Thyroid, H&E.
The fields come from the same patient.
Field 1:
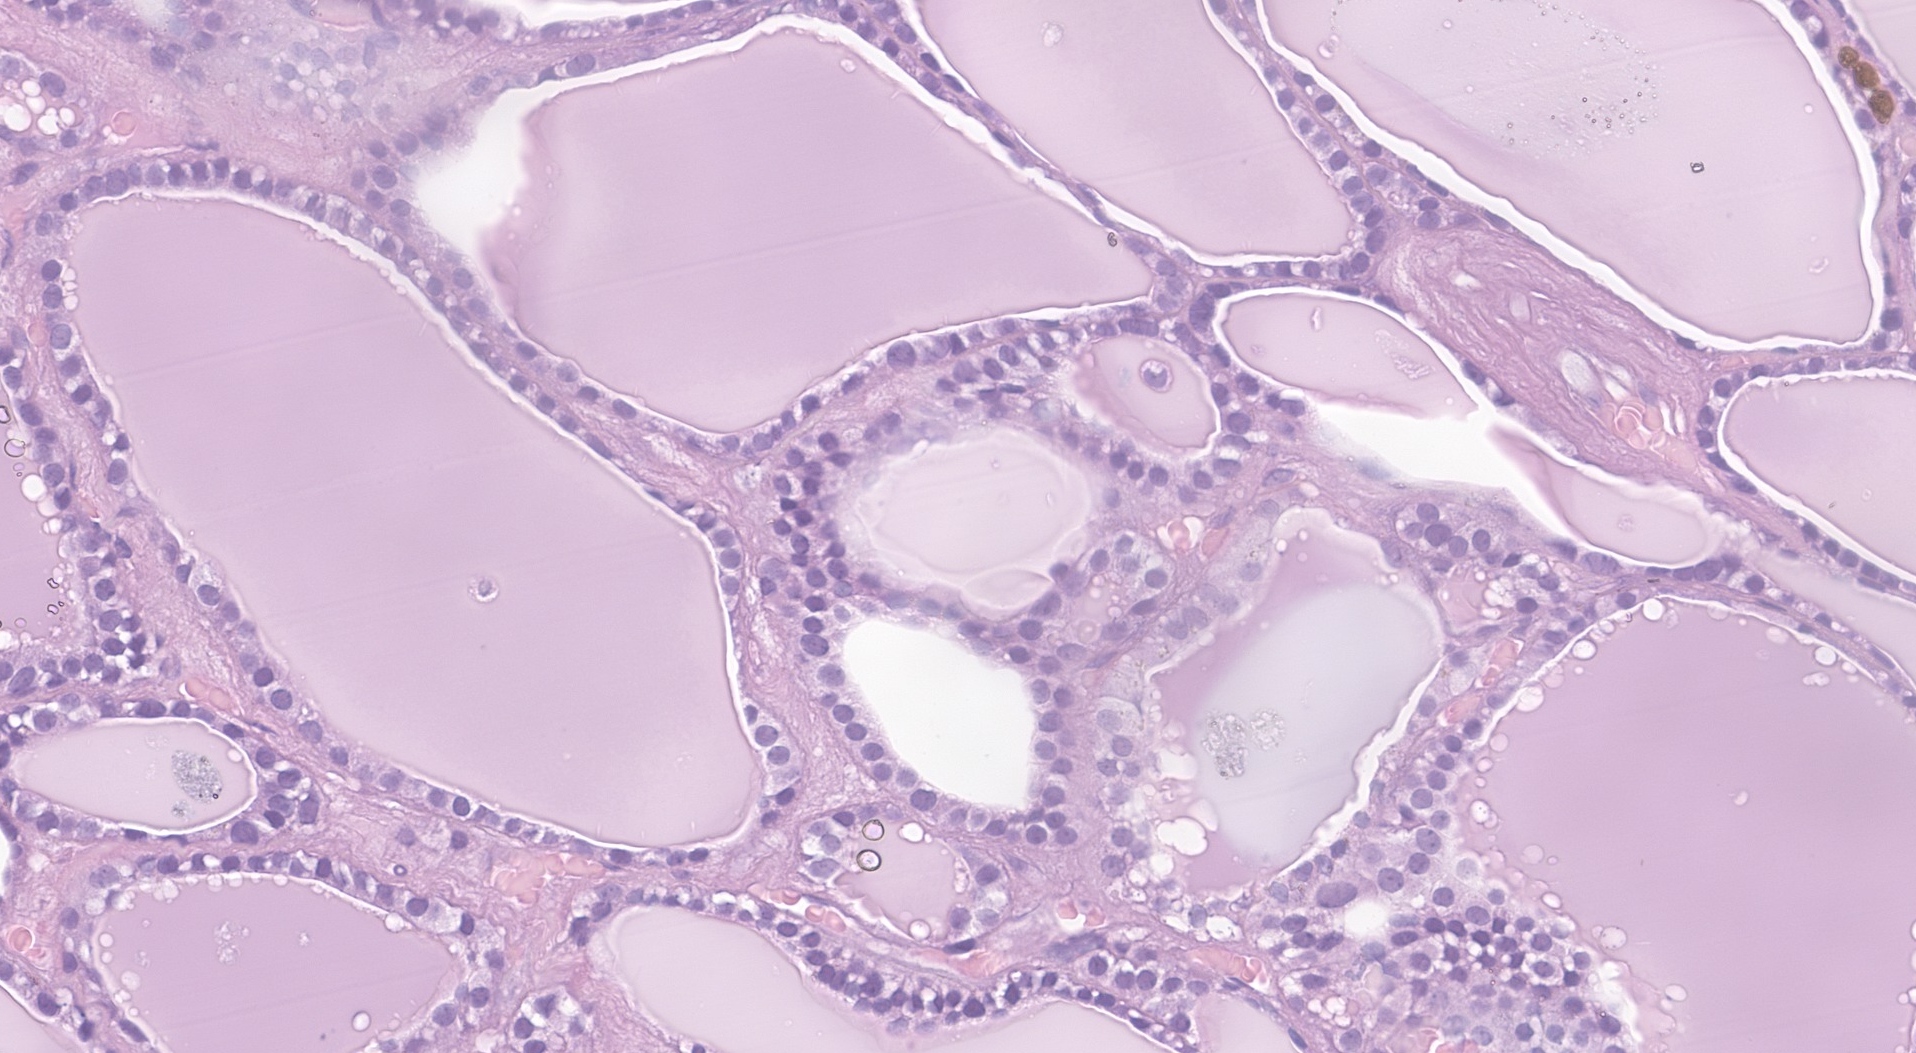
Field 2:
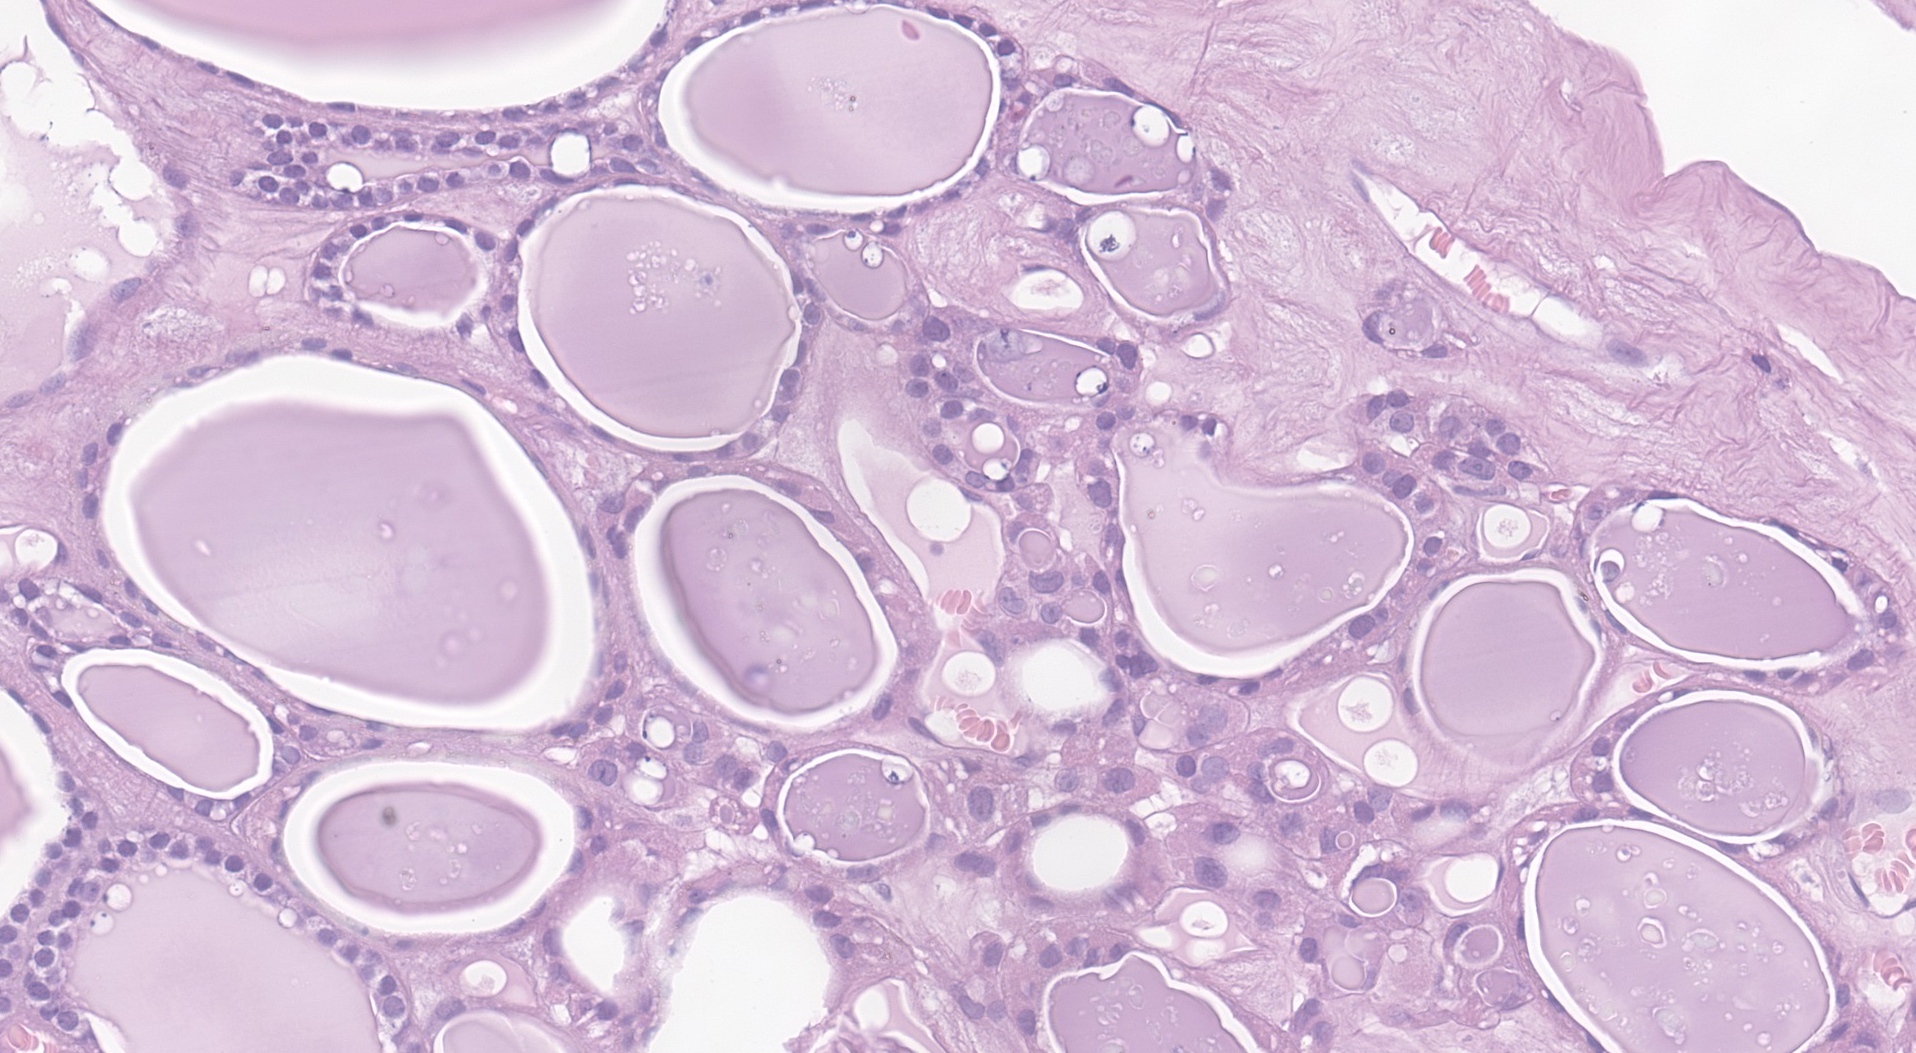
Field 1: no features of papillary thyroid carcinoma.
Field 2: no features of papillary thyroid carcinoma.